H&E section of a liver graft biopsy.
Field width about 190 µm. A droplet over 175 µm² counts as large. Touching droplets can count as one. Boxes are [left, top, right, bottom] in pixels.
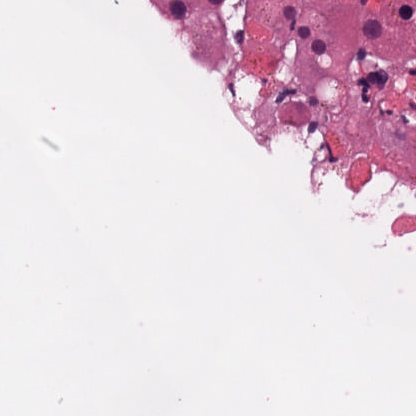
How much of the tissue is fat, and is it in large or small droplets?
About 1.5%.
Only small droplets, 2 in all.